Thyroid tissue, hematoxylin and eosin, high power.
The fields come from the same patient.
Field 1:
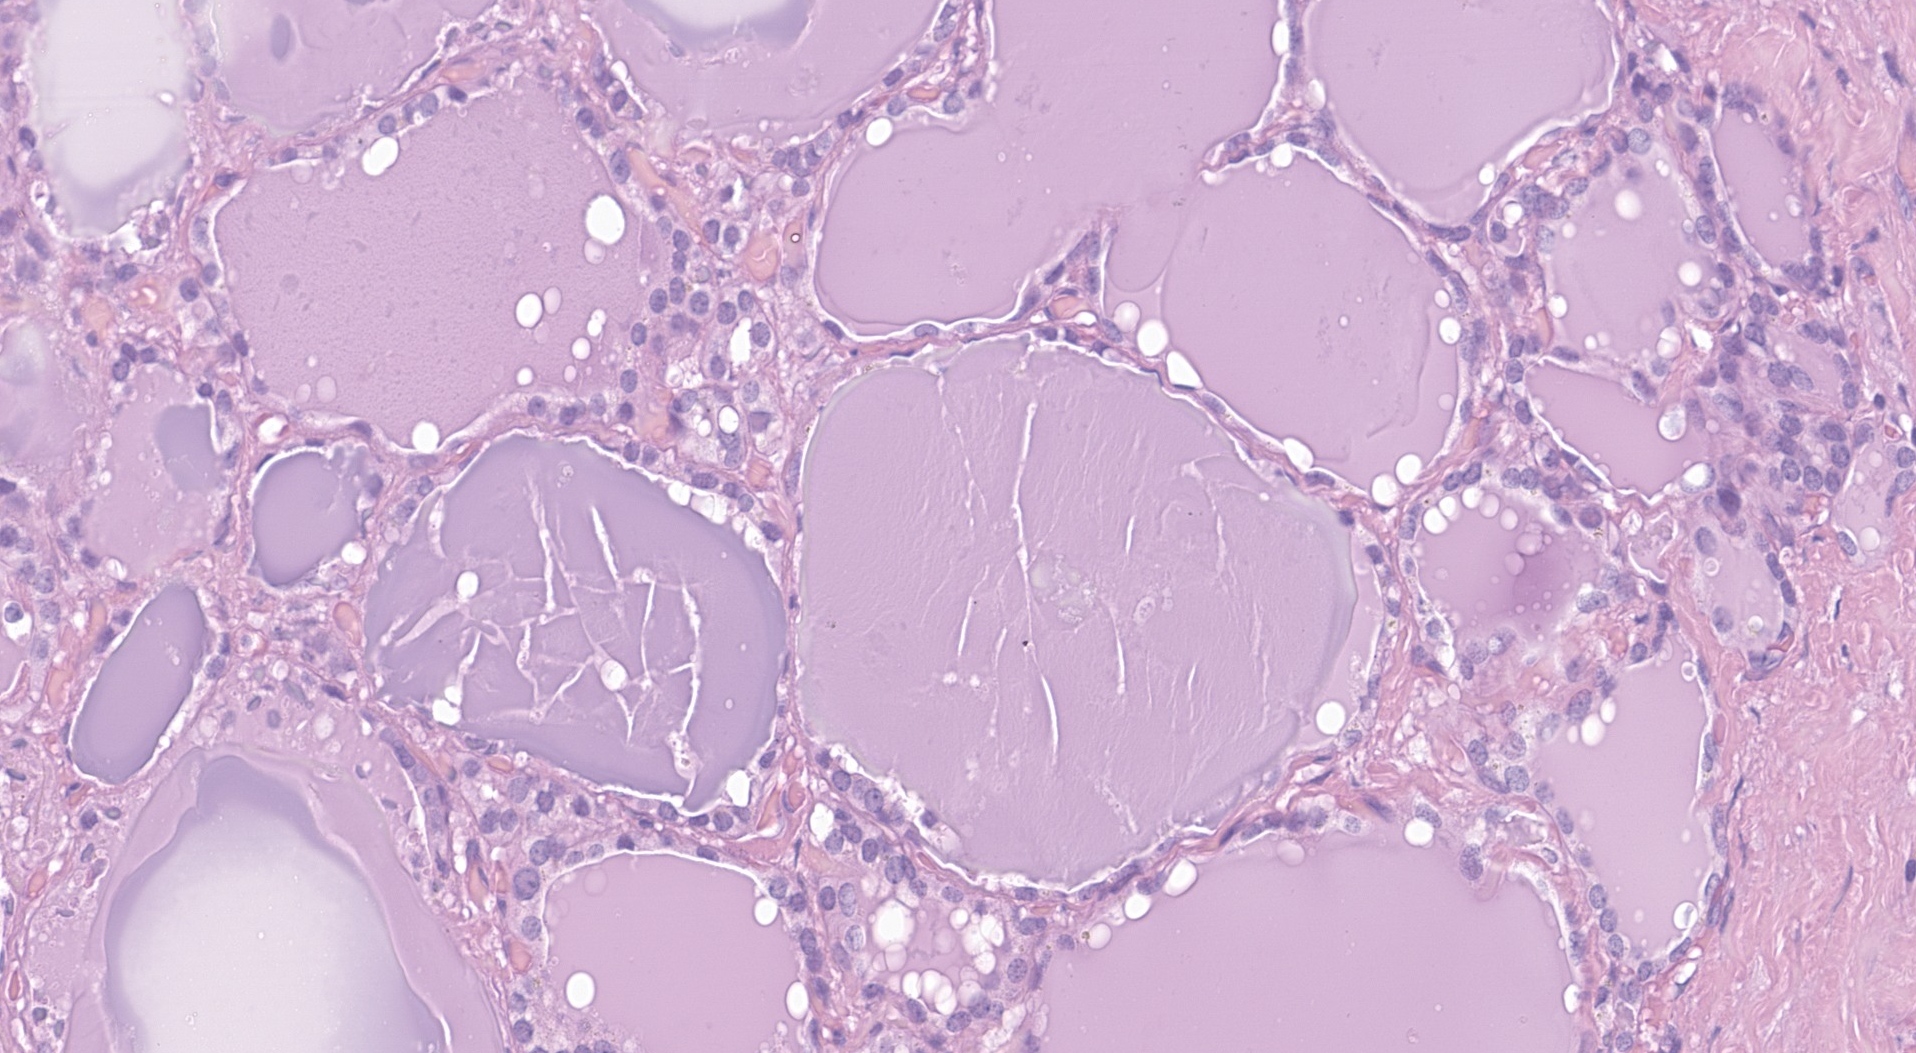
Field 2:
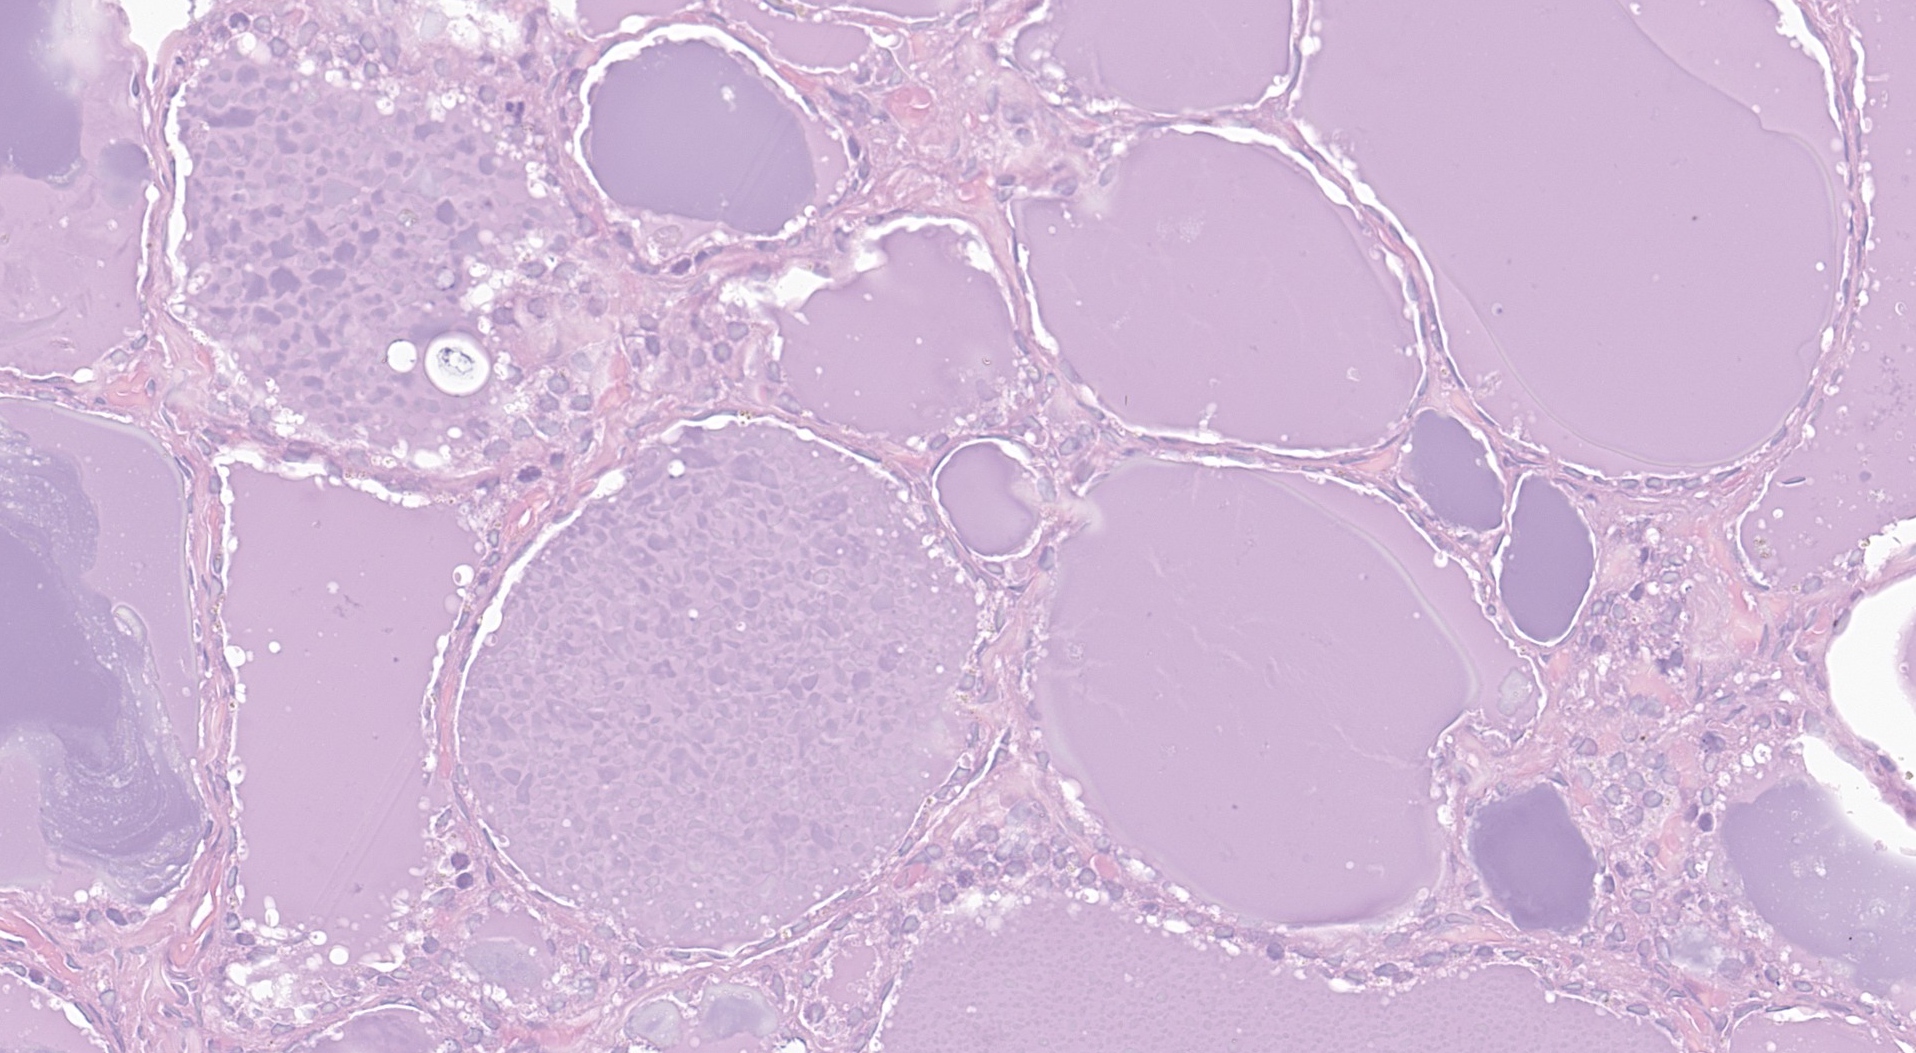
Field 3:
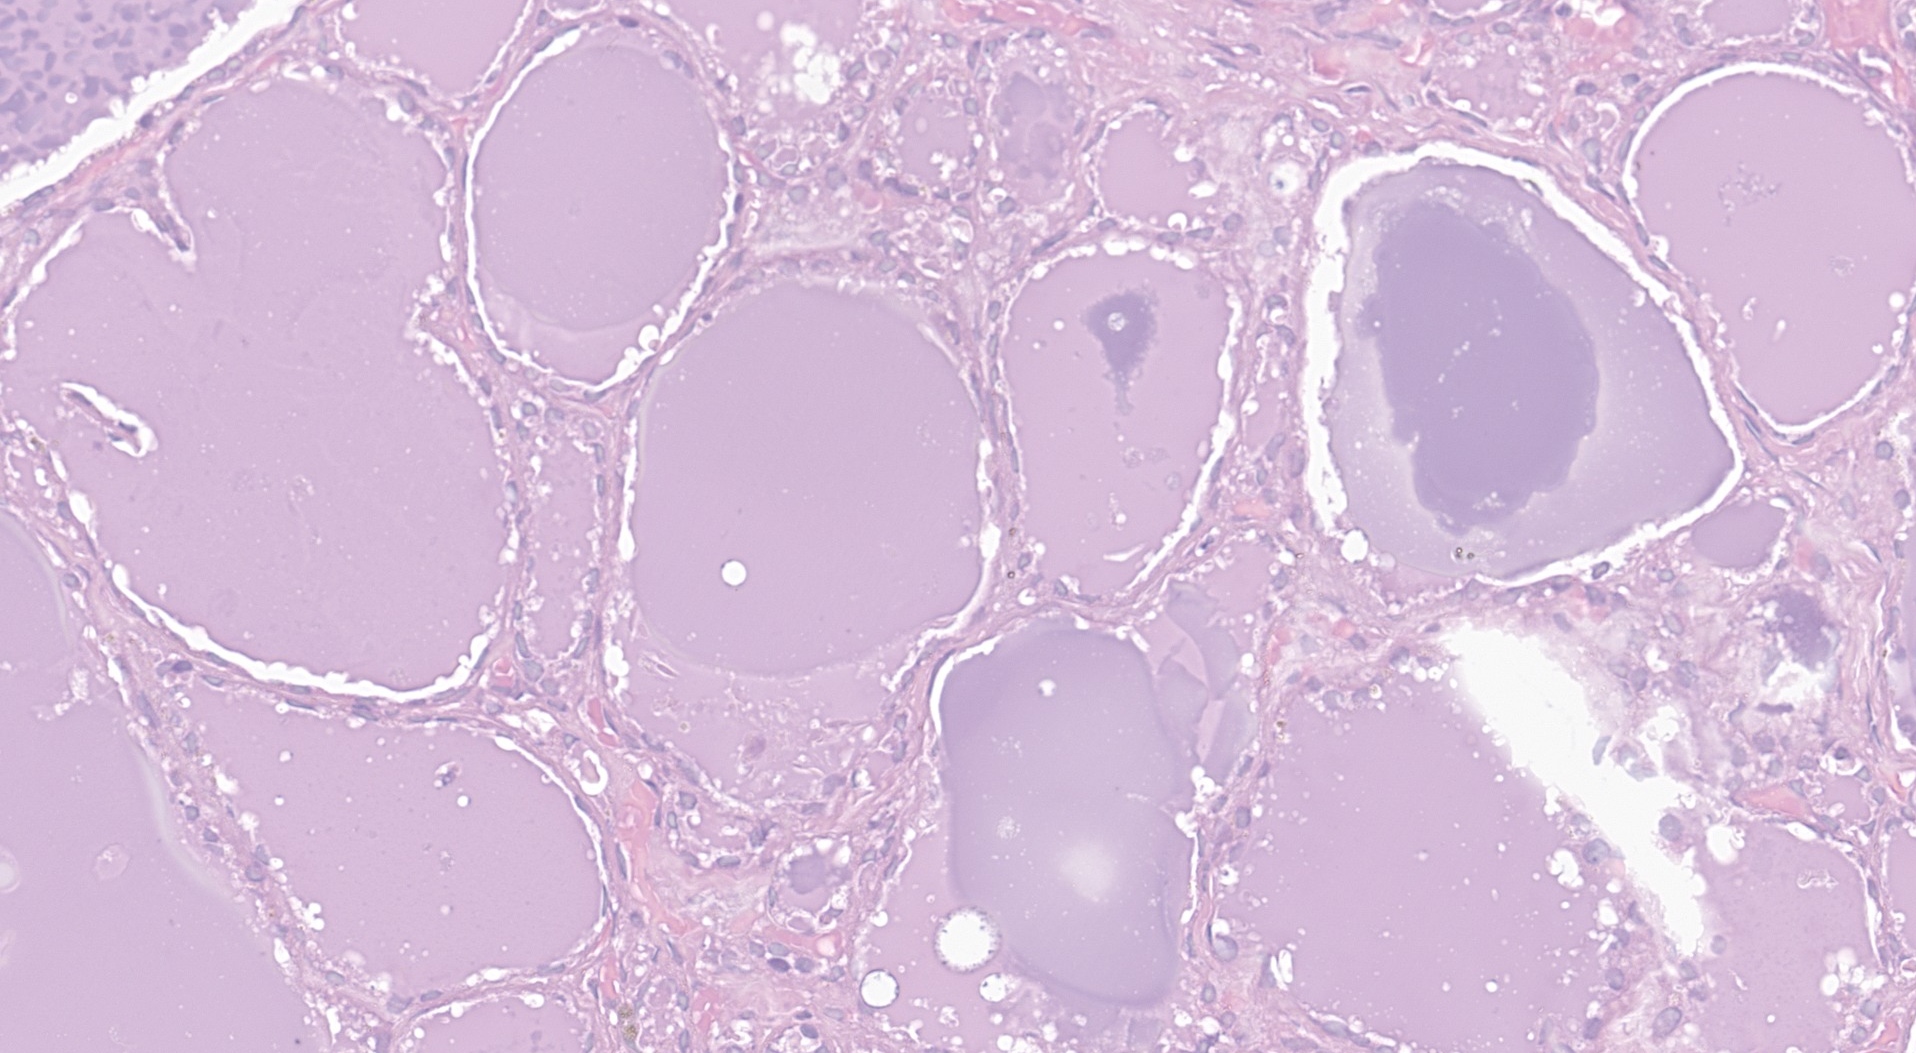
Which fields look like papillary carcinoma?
None of them.